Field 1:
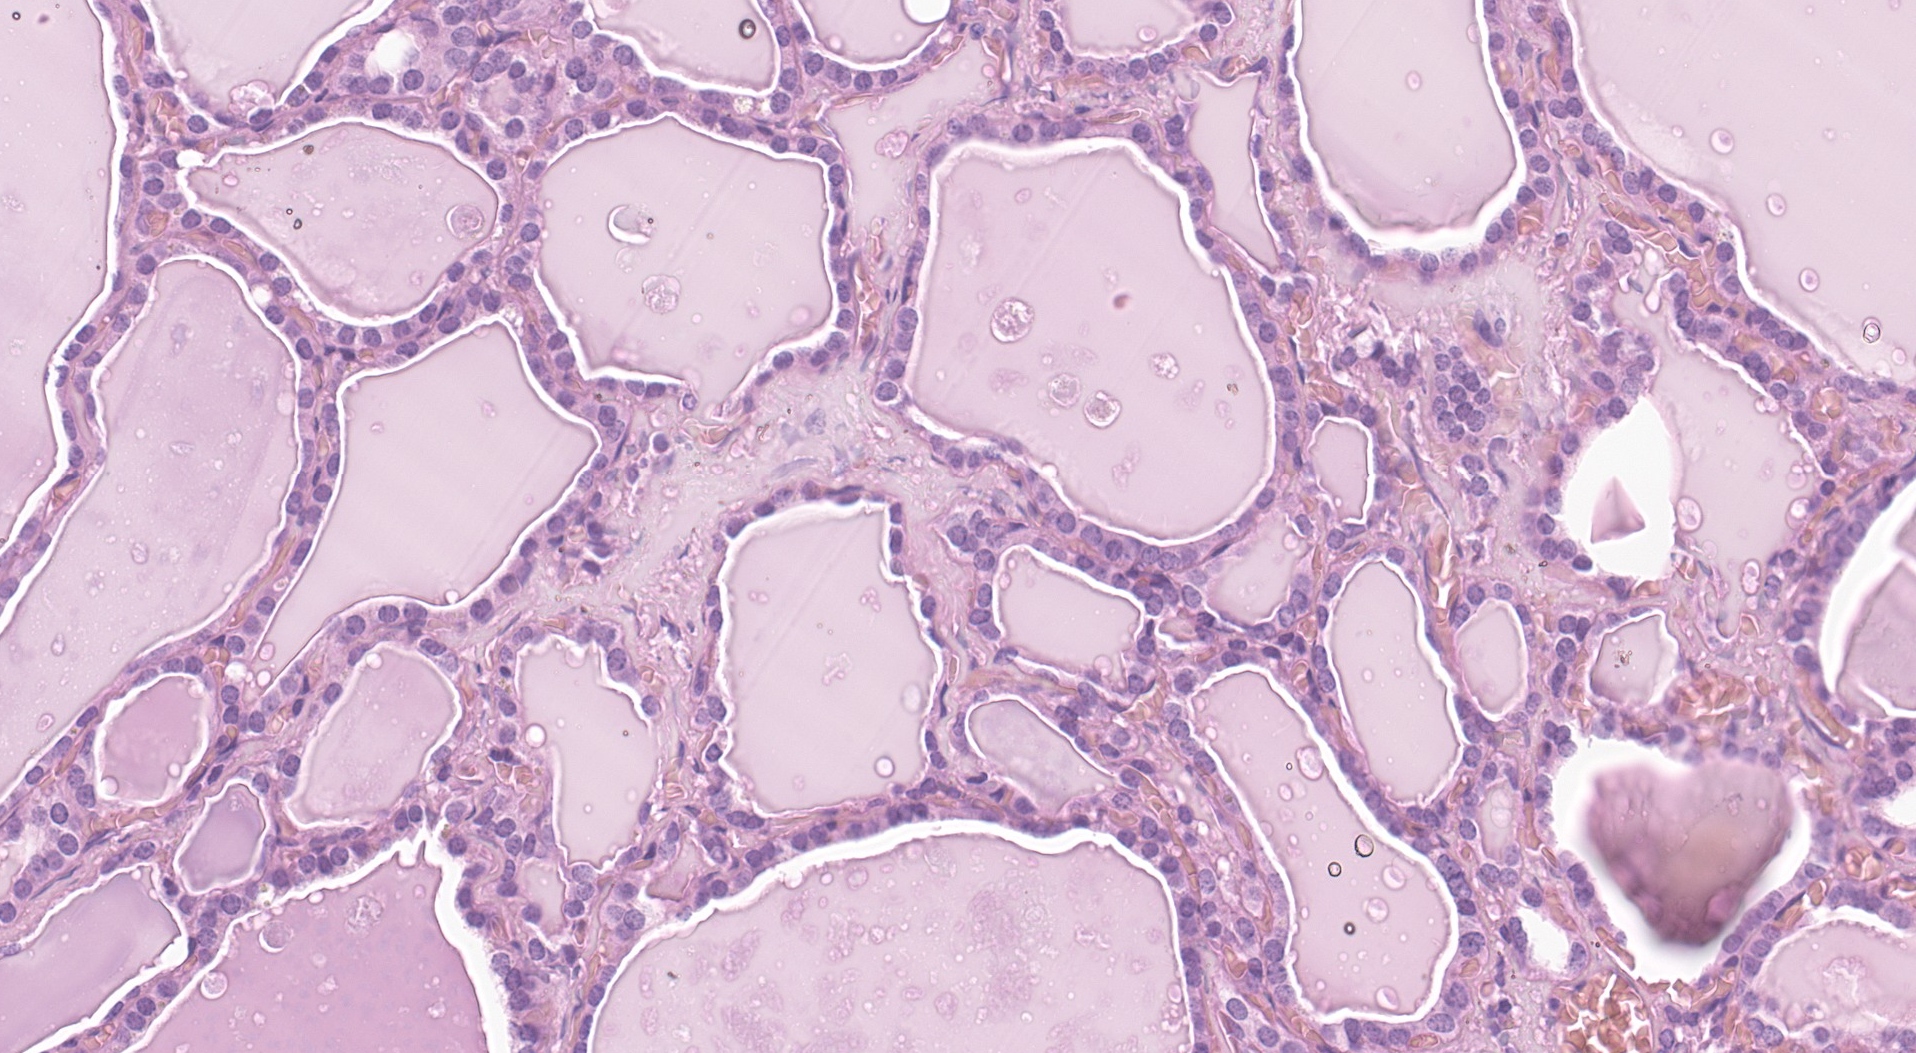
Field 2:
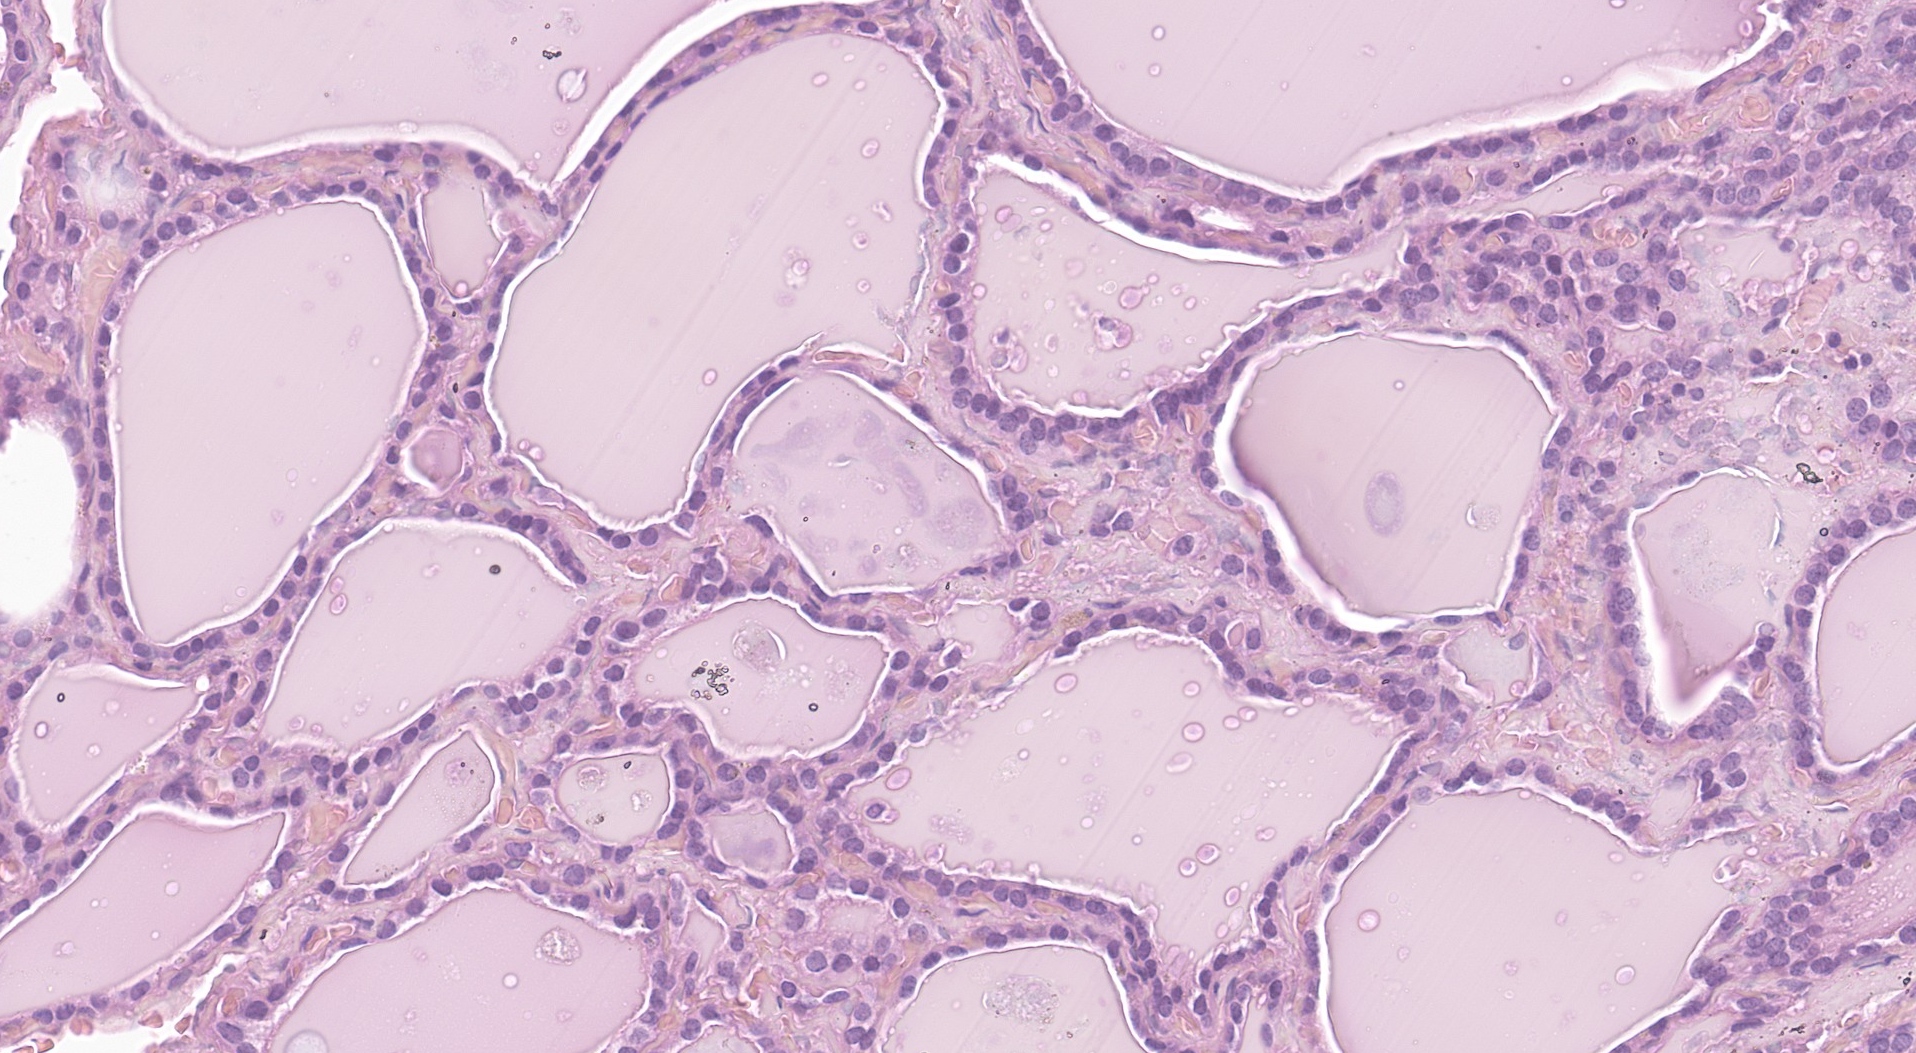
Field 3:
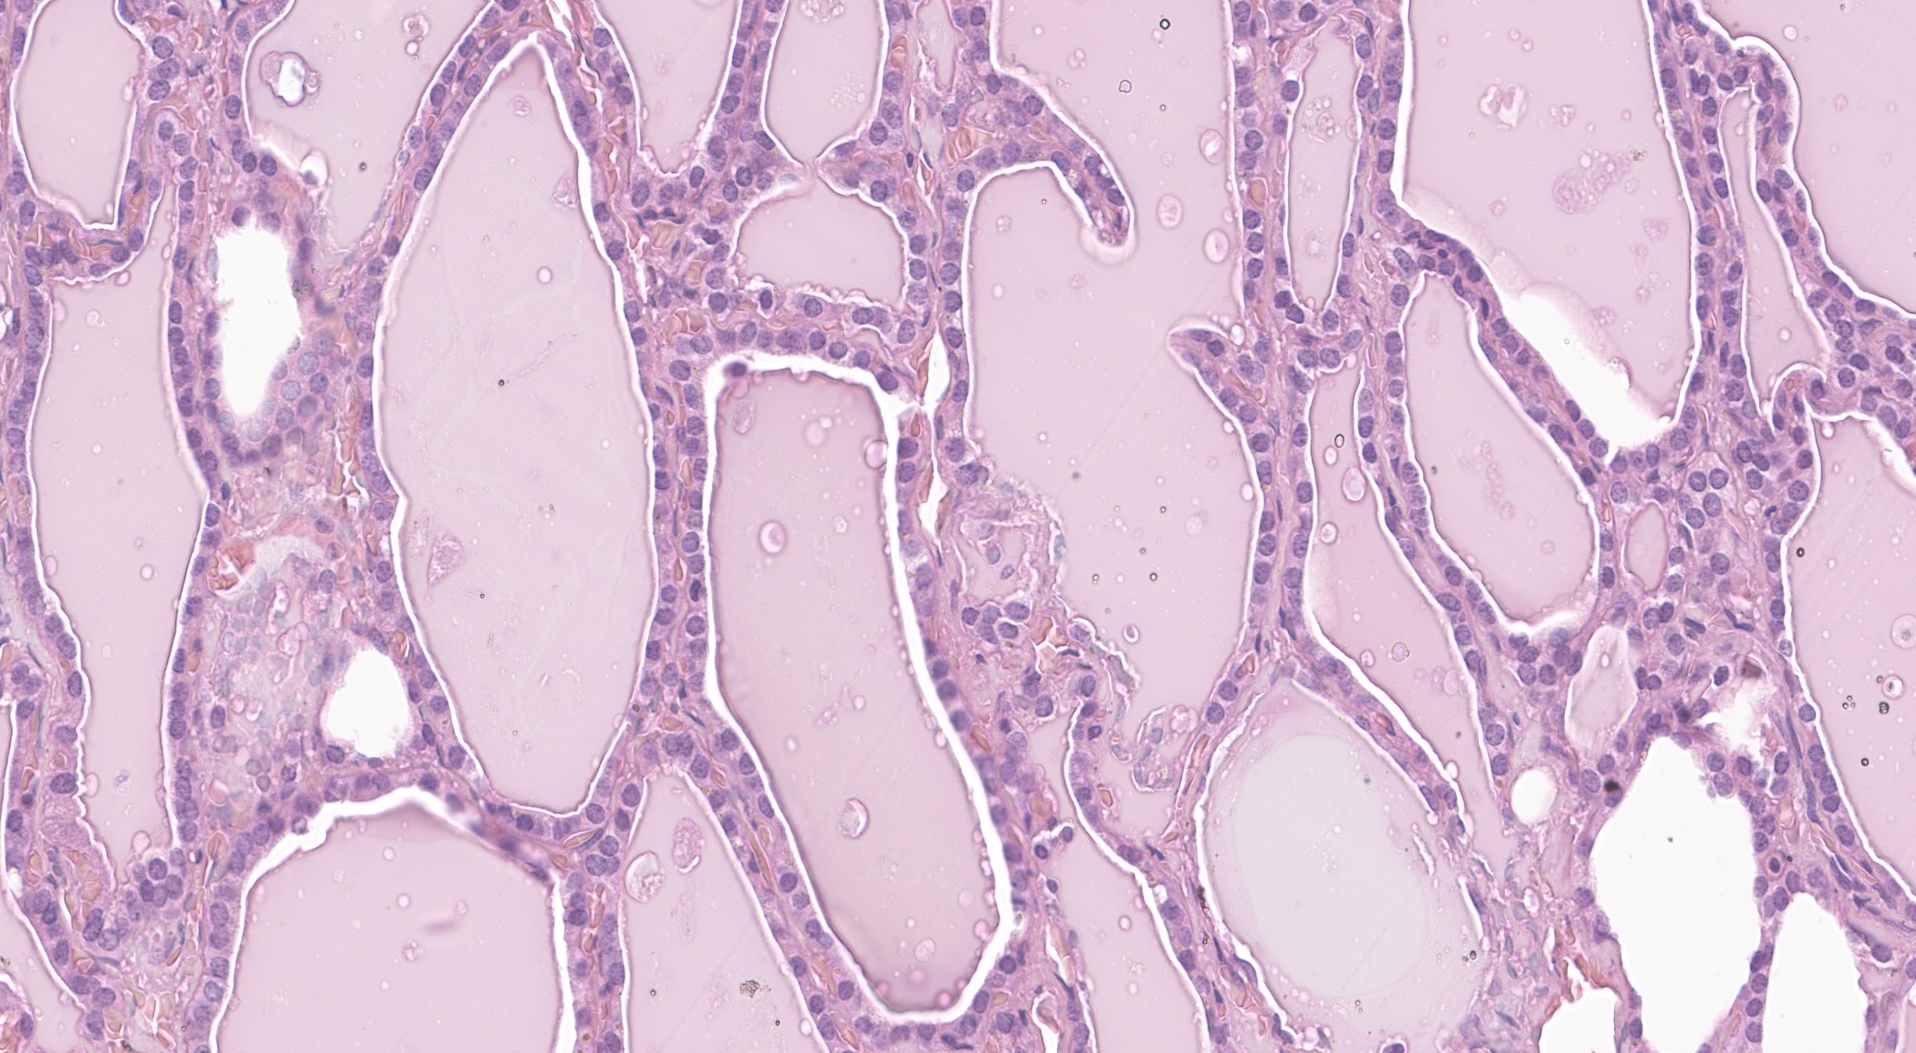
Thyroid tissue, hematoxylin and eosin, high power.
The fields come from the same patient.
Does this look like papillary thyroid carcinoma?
No. There are no features of papillary thyroid carcinoma.